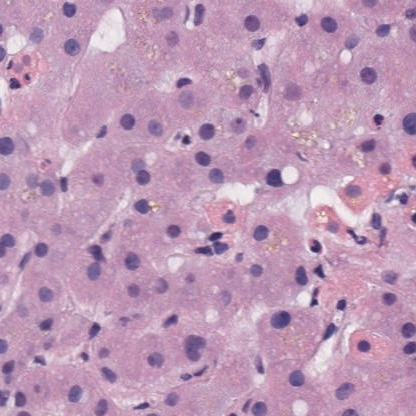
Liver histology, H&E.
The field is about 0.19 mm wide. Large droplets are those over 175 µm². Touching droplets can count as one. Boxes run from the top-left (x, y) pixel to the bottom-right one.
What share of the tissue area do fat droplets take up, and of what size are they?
About 0.9%.
Only small droplets, 9 in all.